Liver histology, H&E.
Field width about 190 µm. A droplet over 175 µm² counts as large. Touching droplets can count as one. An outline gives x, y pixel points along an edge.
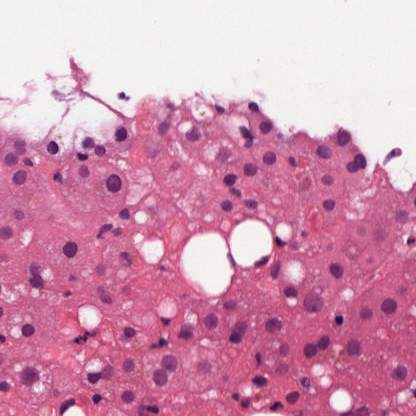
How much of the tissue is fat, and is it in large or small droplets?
About 6%.
A mix of large and small droplets: 2 large droplets (about 3% of the tissue) and about 35 small droplets.
The large droplets:
207,234 189,240 183,251 182,267 186,276 199,291 215,296 223,288 229,276 229,261 223,239 217,234
259,220 248,220 236,228 231,239 231,251 242,266 248,267 255,260 267,253 270,247 269,232 267,228